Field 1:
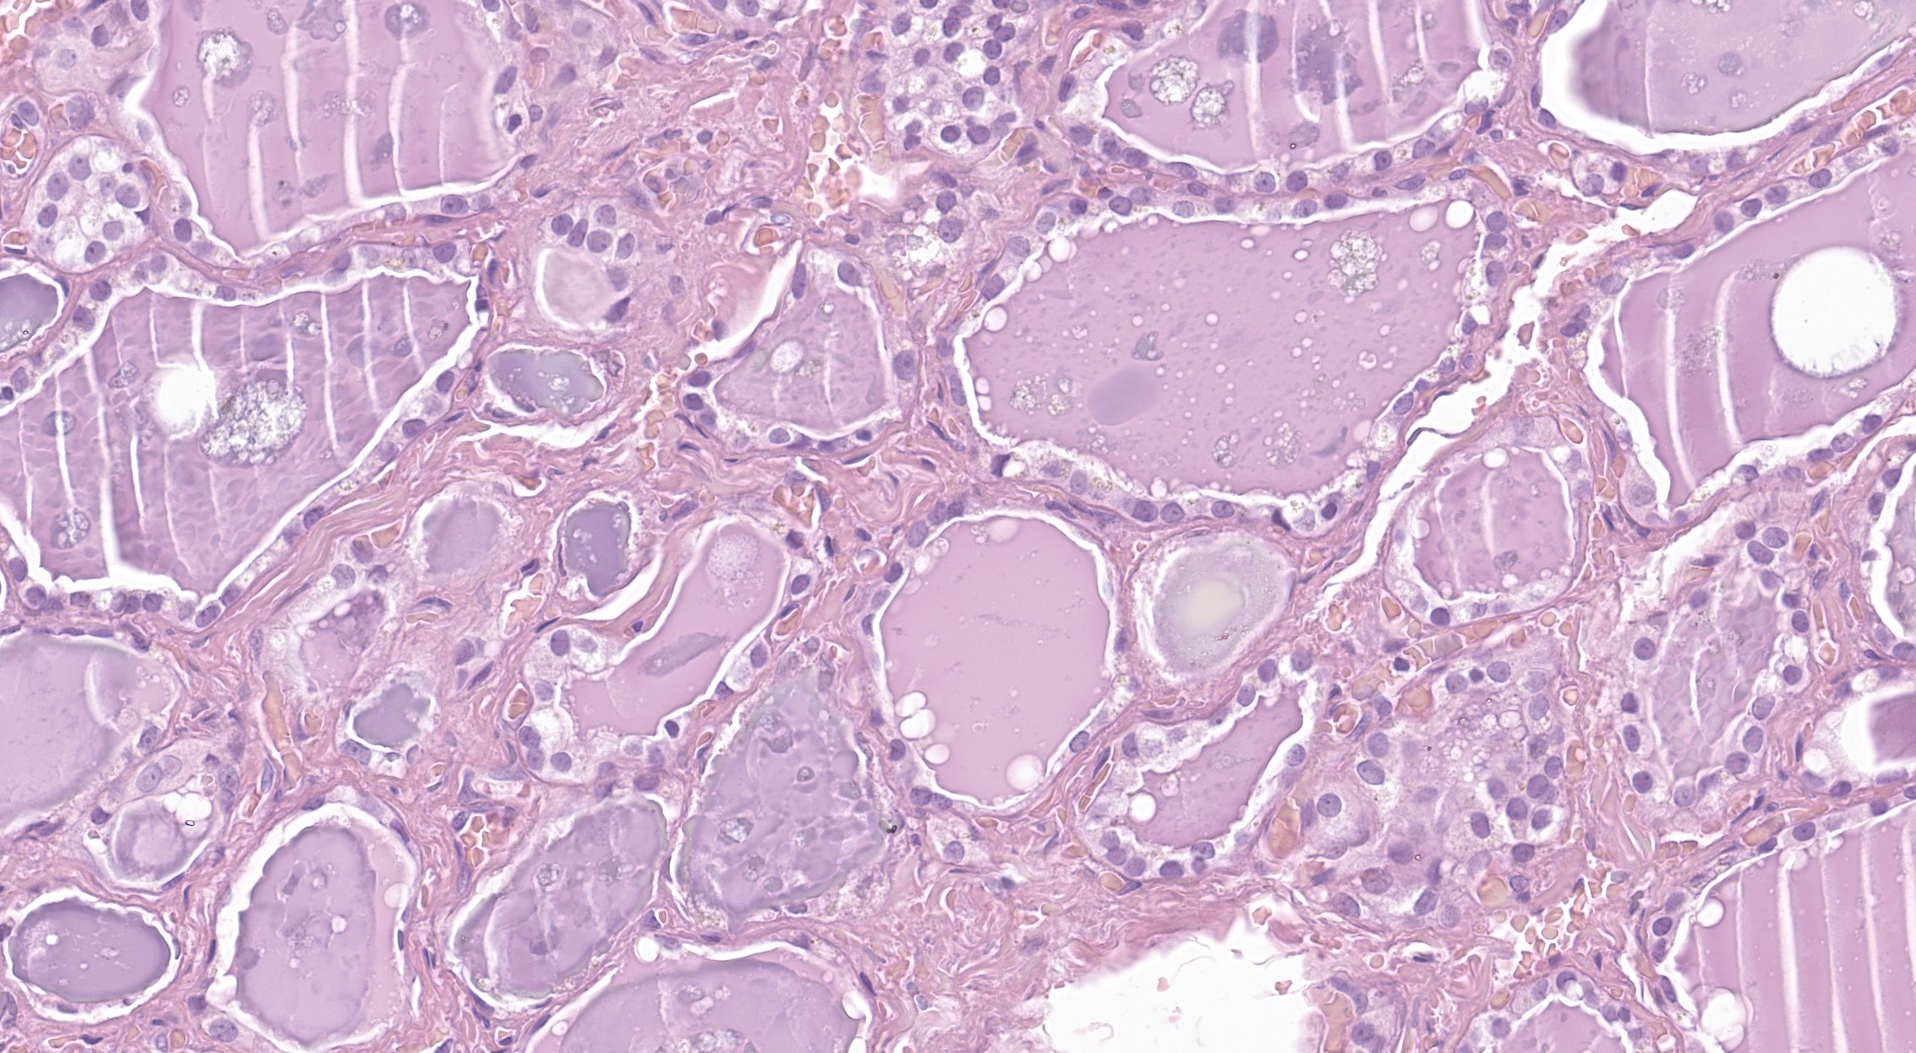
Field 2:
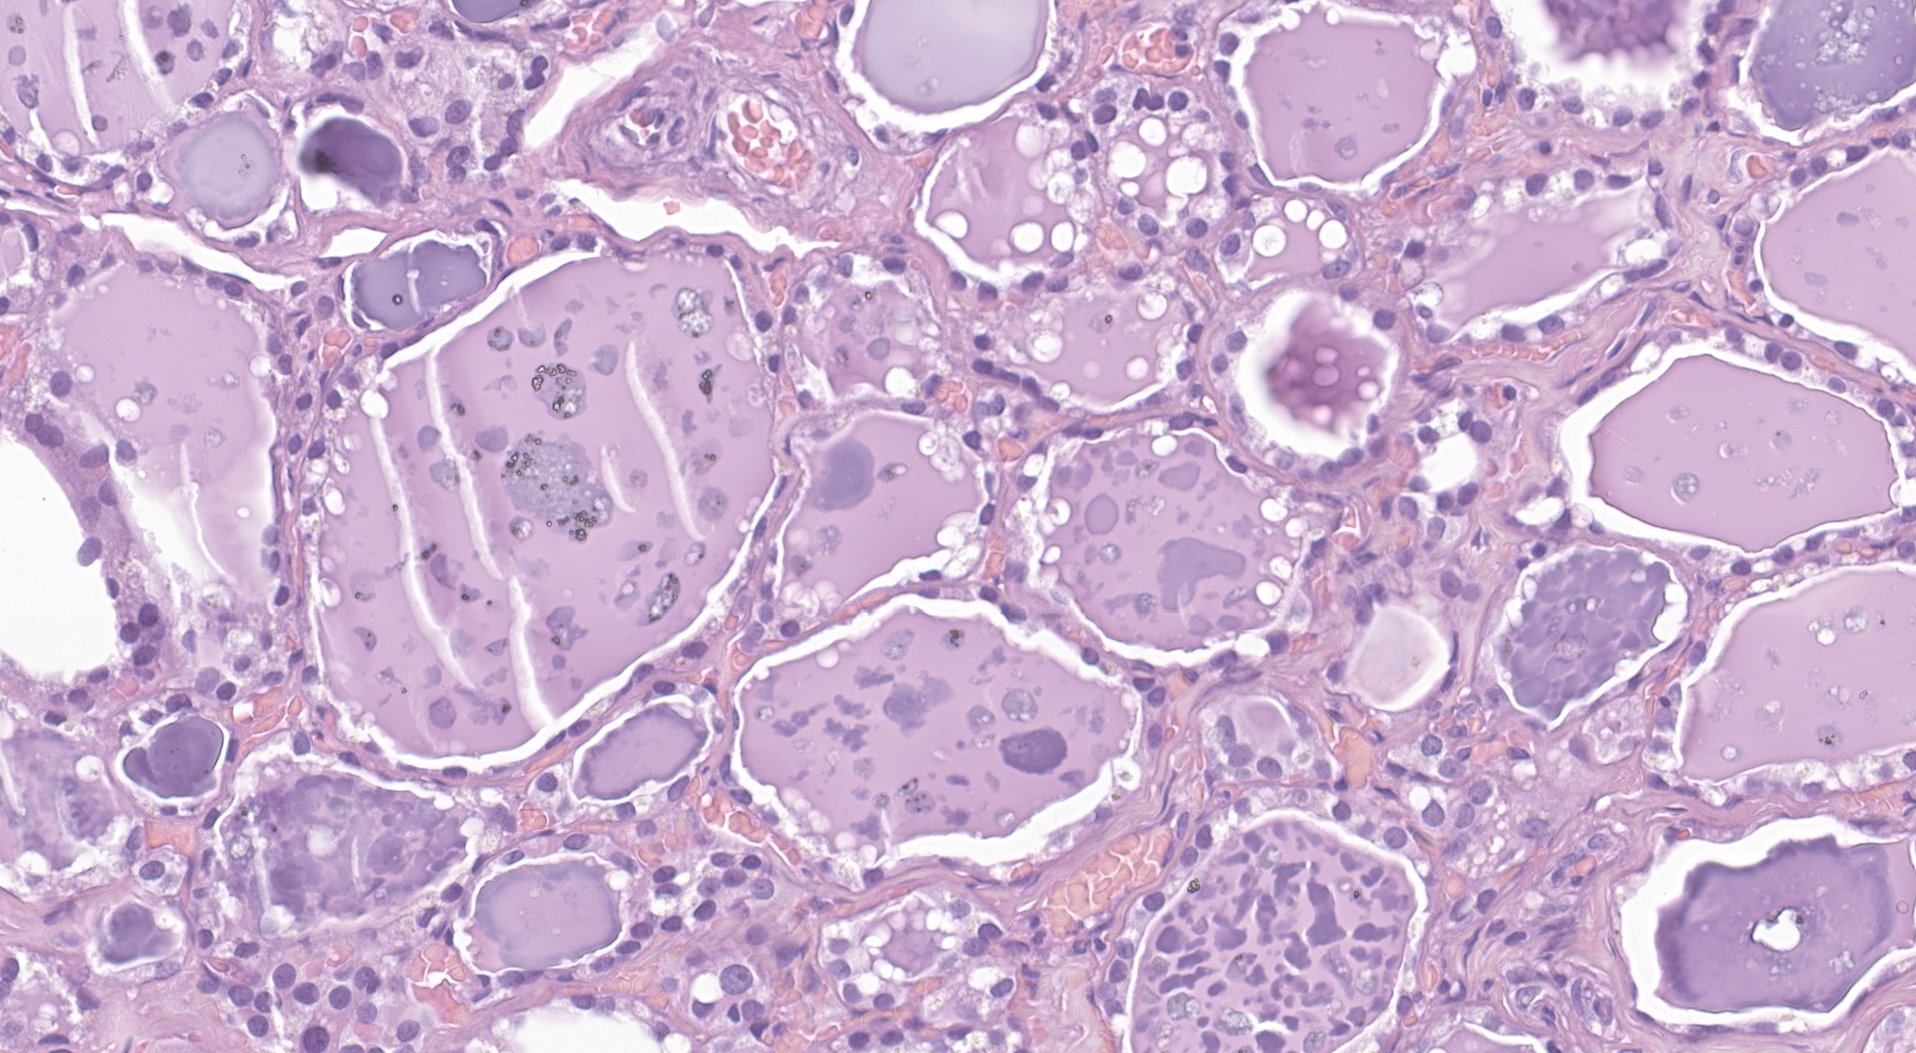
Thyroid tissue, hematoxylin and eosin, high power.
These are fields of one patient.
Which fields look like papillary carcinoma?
None of them.